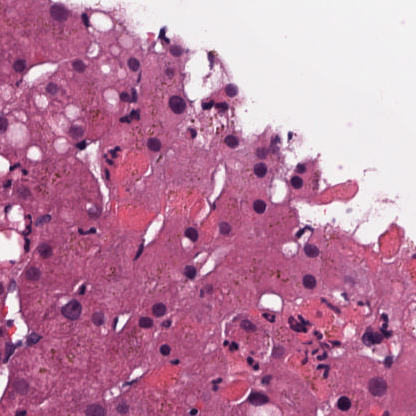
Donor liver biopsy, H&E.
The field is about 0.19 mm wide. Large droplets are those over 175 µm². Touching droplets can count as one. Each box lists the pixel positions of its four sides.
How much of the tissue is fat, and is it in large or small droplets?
About 1.3%.
Only small droplets, about 15 in all.